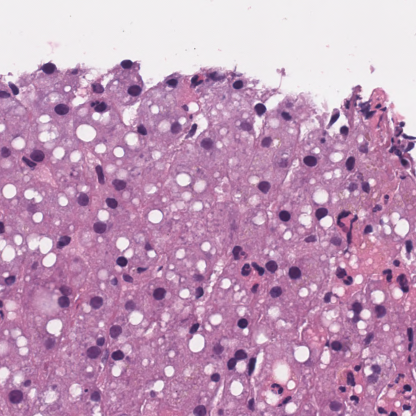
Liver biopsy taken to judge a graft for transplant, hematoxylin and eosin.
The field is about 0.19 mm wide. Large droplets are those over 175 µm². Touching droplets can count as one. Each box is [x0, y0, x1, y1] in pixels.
Fat droplets take up about 7% of the tissue in this field, only small droplets, about 110 in all.